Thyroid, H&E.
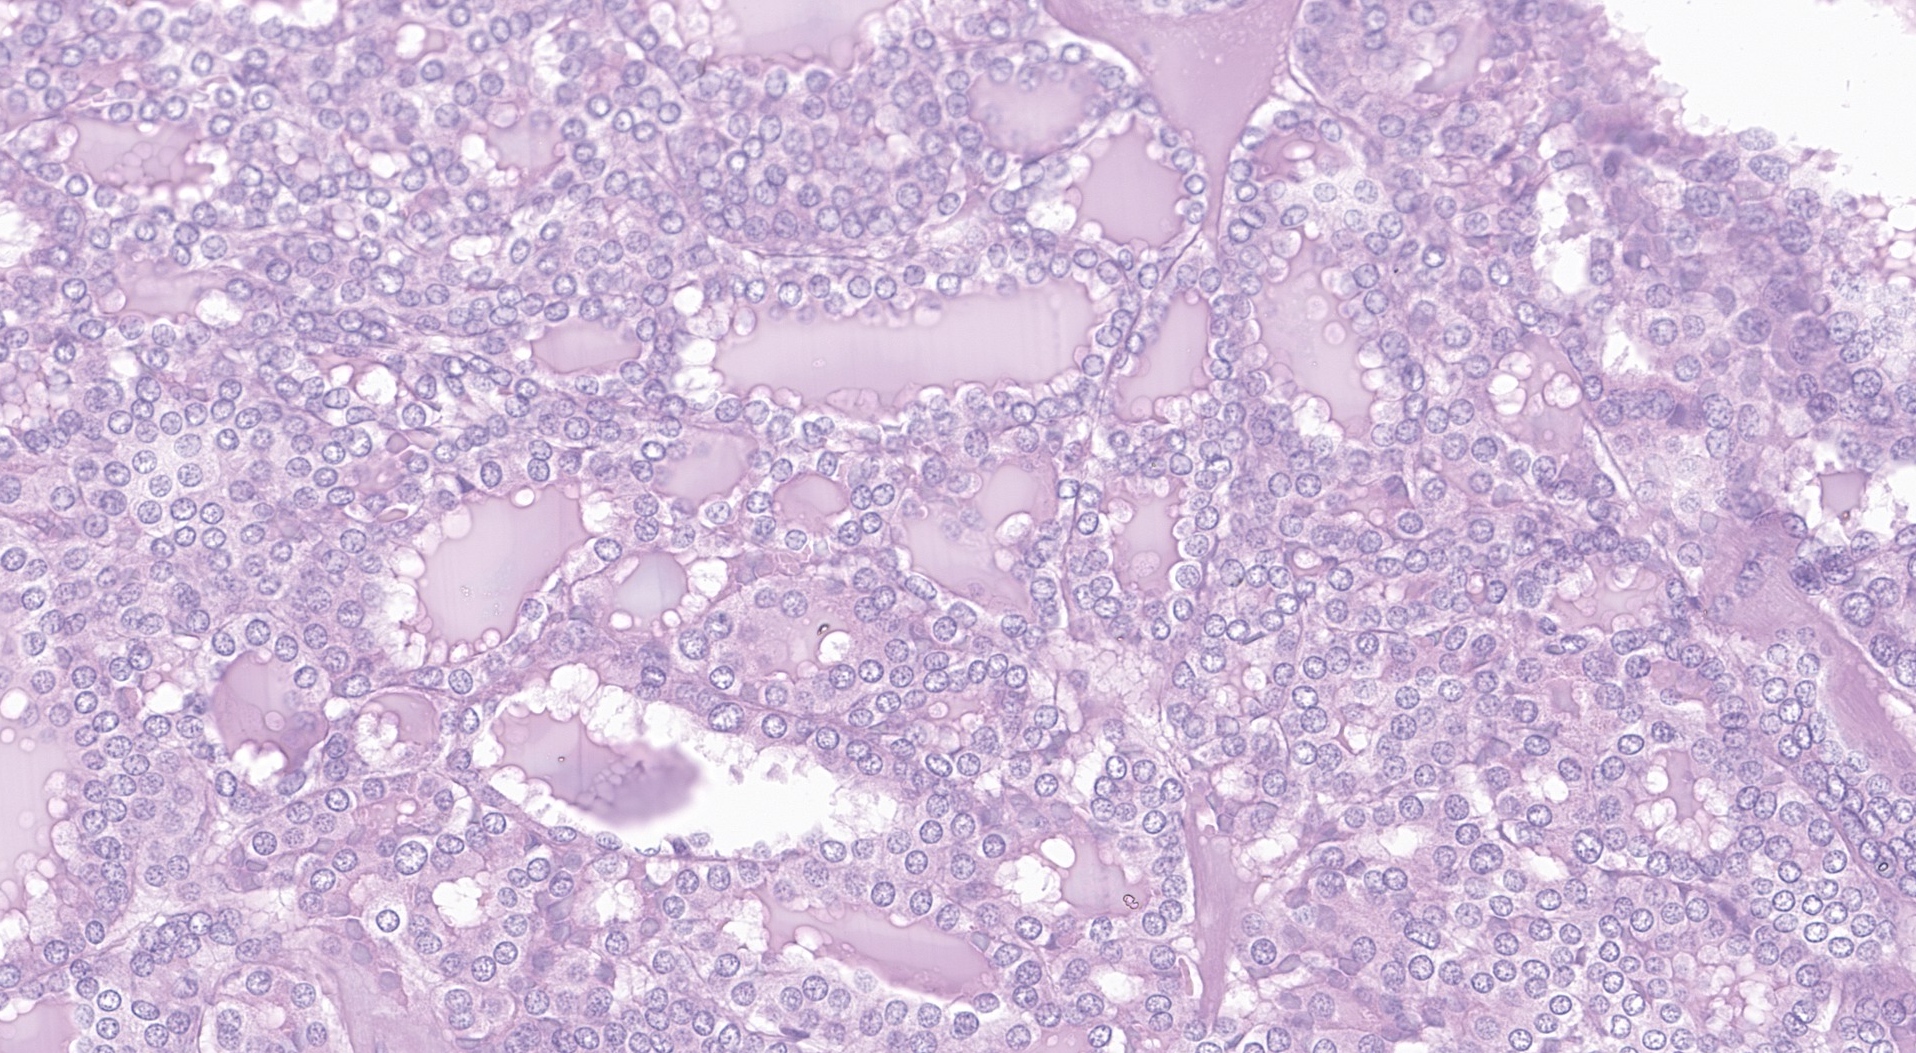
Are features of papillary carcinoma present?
Yes. The appearance is that of papillary thyroid carcinoma.